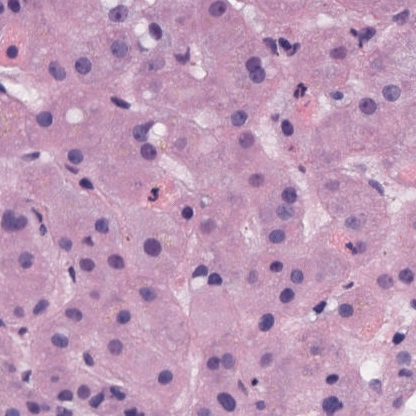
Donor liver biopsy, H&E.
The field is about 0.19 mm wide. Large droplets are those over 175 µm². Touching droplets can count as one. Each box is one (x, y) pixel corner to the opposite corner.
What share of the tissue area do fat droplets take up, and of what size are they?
About 1%.
Only small droplets, 10 in all.